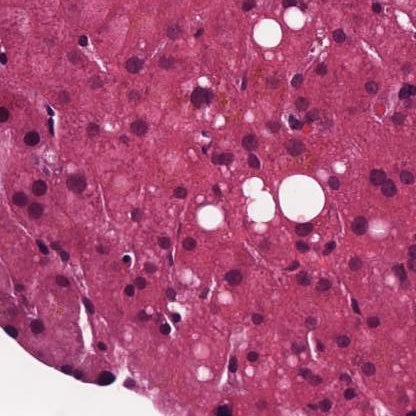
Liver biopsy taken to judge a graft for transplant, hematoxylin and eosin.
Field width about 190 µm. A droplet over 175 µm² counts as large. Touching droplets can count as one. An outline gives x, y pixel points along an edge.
Fat droplets take up about 4% of the tissue in this field, a mix of large and small droplets: 2 large droplets (about 1.6% of the tissue) and about 30 small droplets.
The large droplets:
248,178 244,181 243,189 244,188 245,189 245,192 250,198 247,204 247,211 253,219 259,221 266,221 273,214 274,208 273,201 270,196 260,188 260,181 257,178
298,173 283,179 280,186 280,205 291,219 302,221 311,218 321,207 321,190 312,177